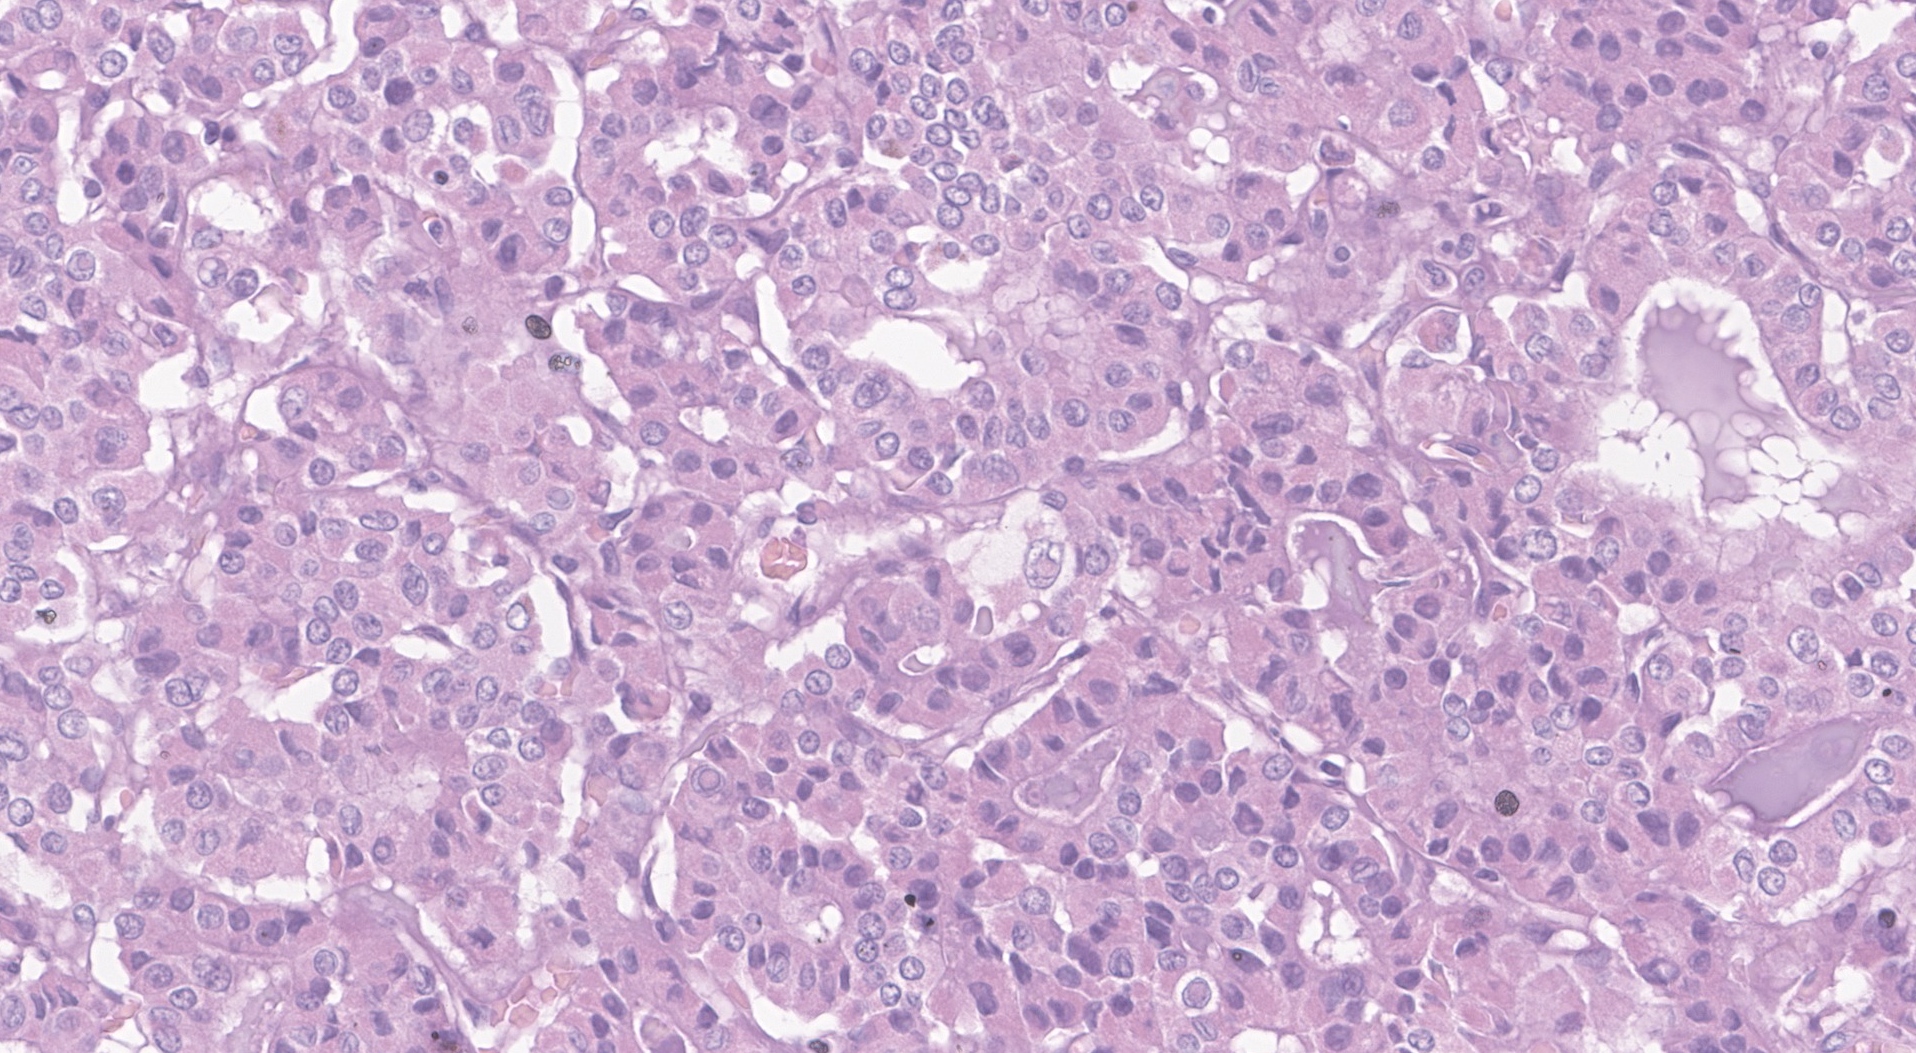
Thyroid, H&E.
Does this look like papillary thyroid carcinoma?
Yes. The appearance is that of papillary thyroid carcinoma.